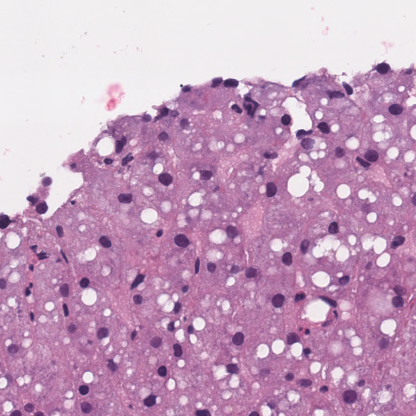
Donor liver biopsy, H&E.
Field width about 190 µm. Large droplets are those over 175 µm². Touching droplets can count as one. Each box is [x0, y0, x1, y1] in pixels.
Steatosis: about 7% of the tissue area
Pattern: only small droplets
Droplets: about 105 small droplets